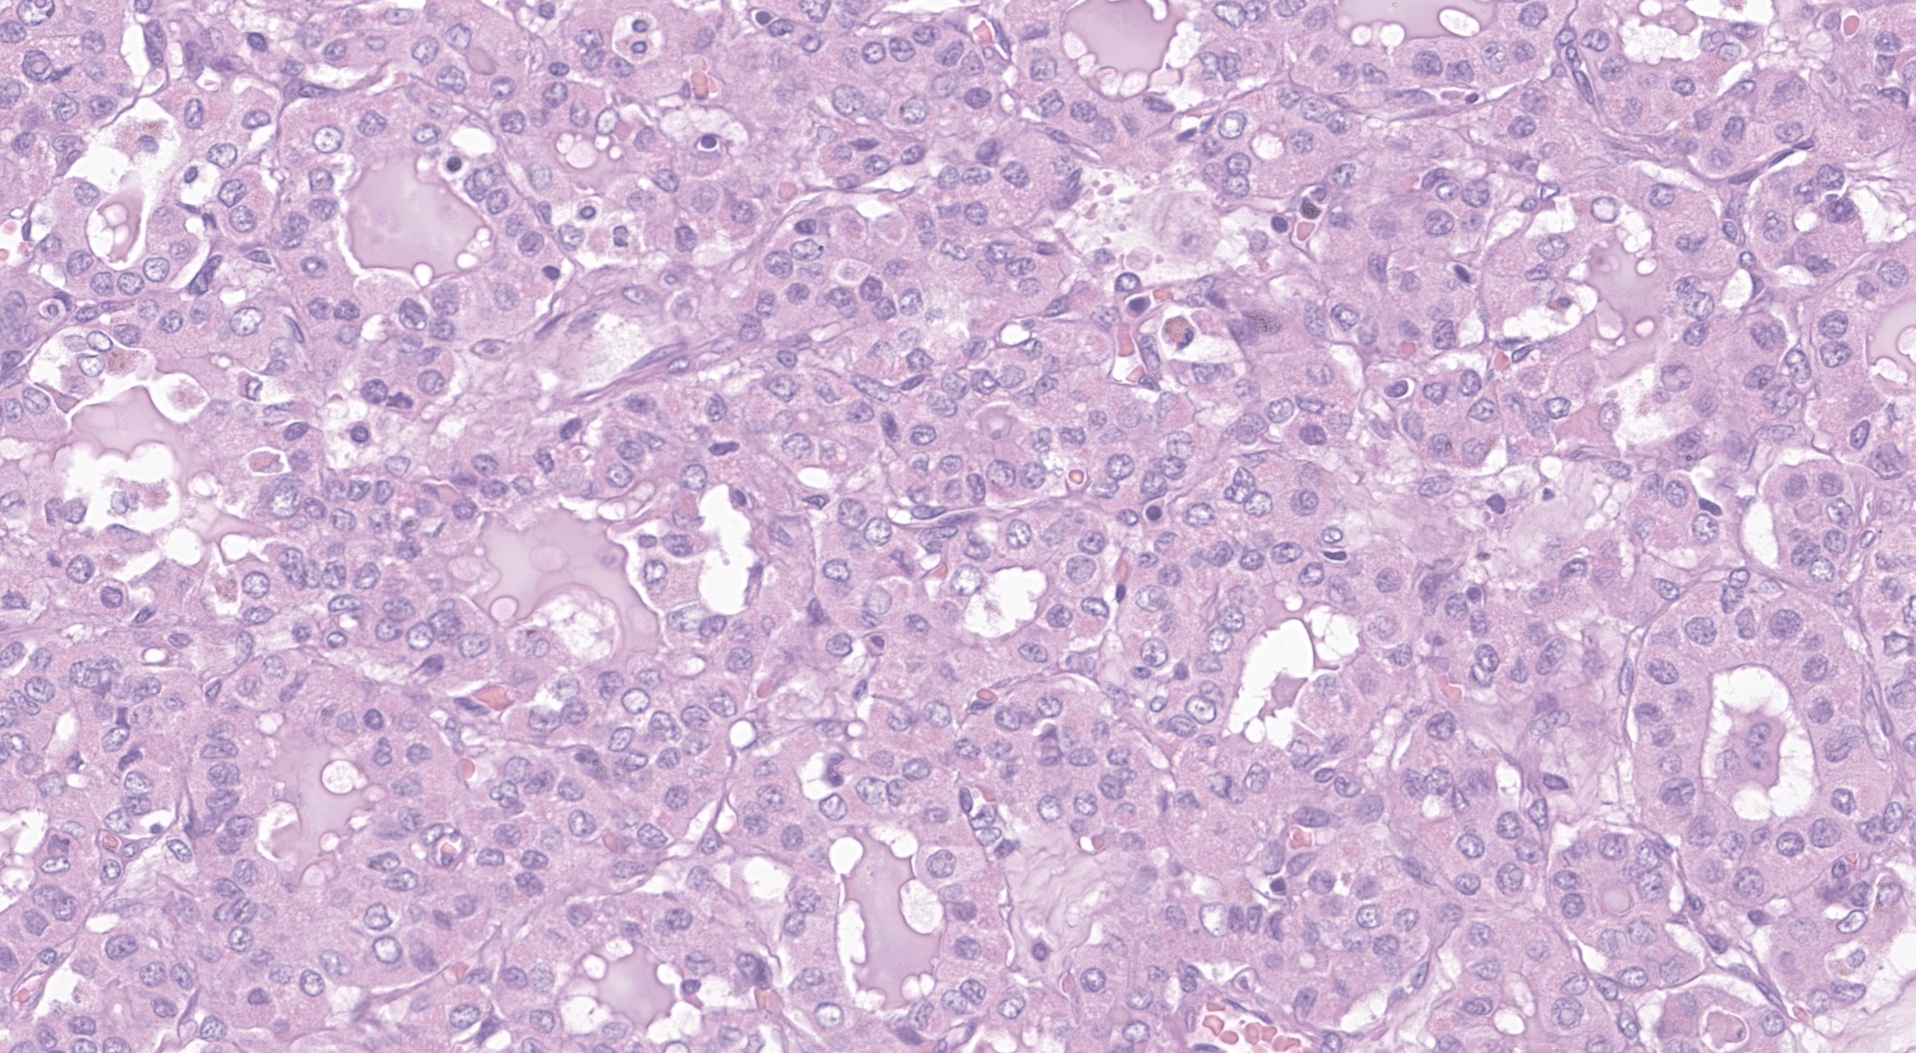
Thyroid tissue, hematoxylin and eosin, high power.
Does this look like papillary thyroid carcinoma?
Yes. The tissue shows features of papillary thyroid carcinoma.